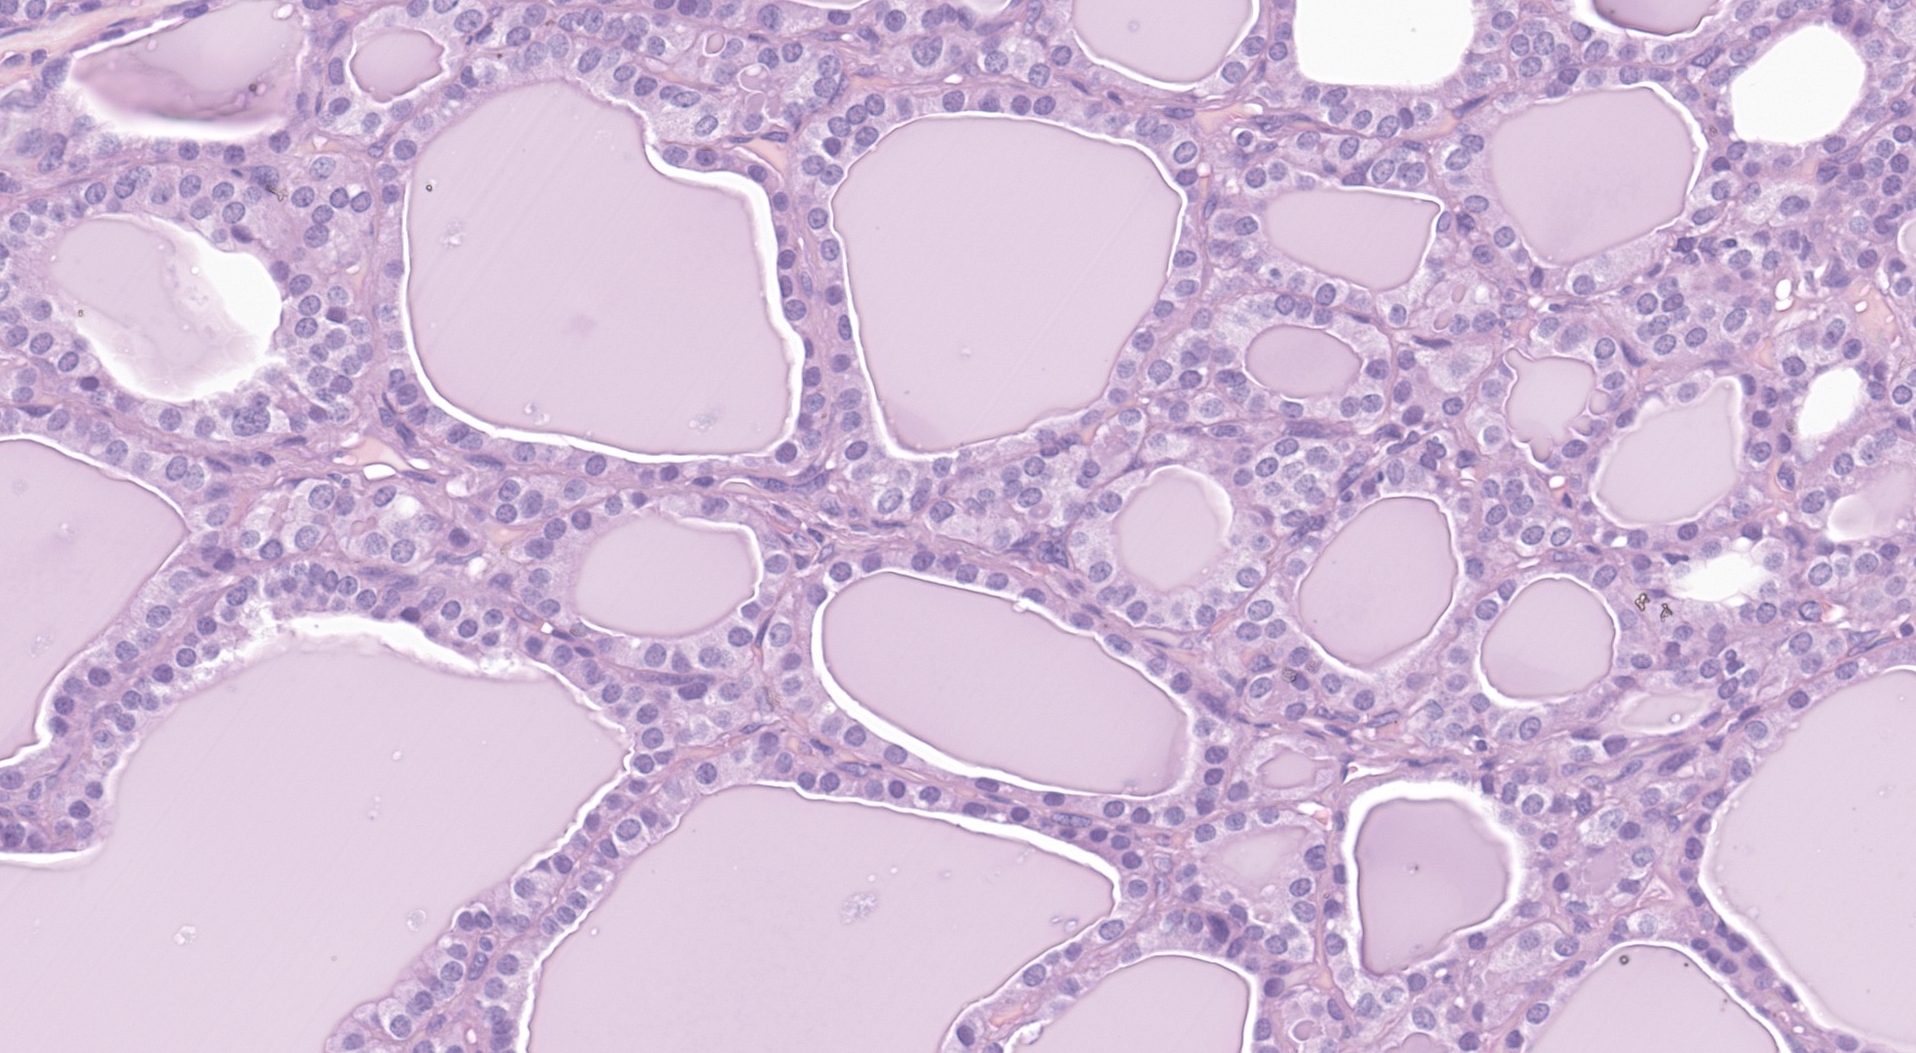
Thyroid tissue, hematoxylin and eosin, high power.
This thyroid tissue does not look like papillary carcinoma.